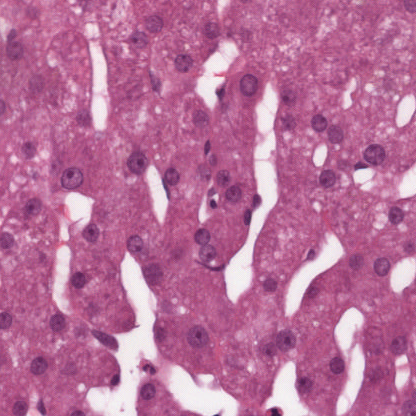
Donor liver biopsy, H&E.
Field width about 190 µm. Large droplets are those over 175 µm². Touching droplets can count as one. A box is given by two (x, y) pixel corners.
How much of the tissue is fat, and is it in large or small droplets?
About 0.5%.
Only small droplets, about 15 in all.